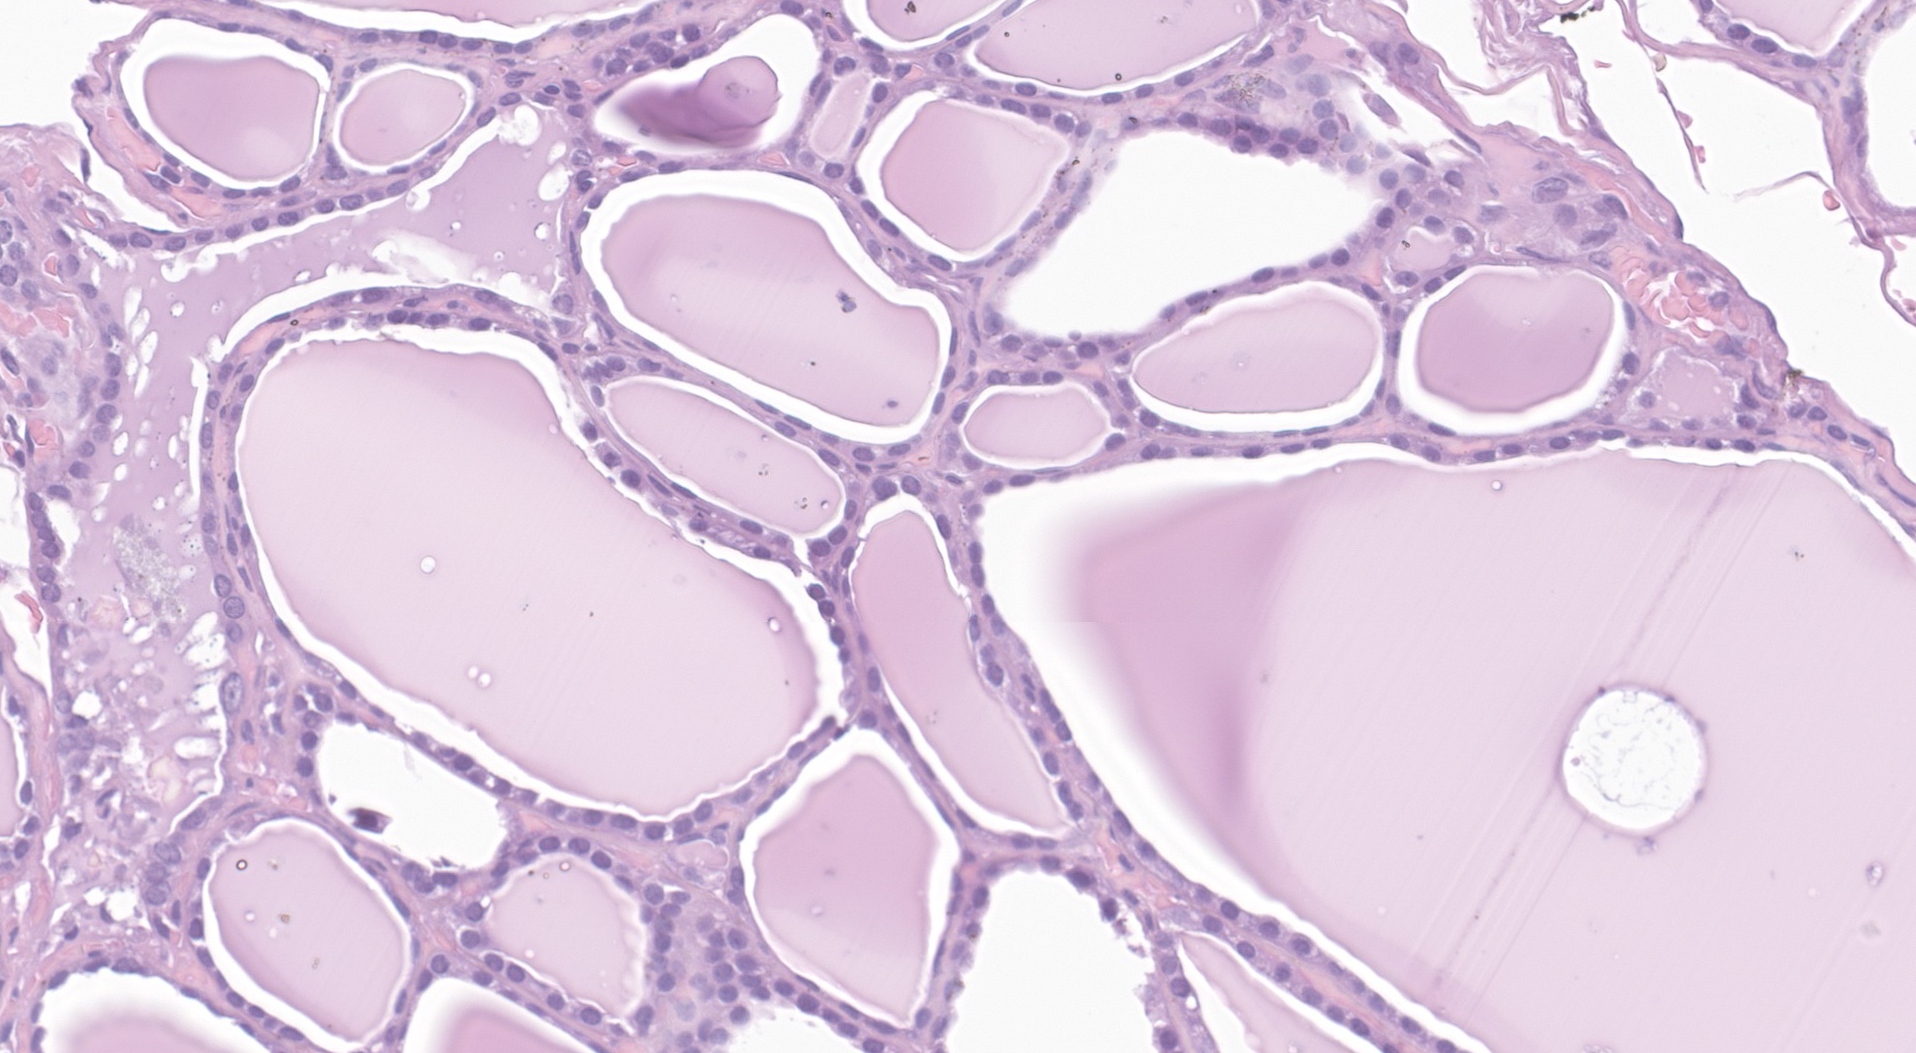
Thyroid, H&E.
Microscopy: no features of papillary thyroid carcinoma.